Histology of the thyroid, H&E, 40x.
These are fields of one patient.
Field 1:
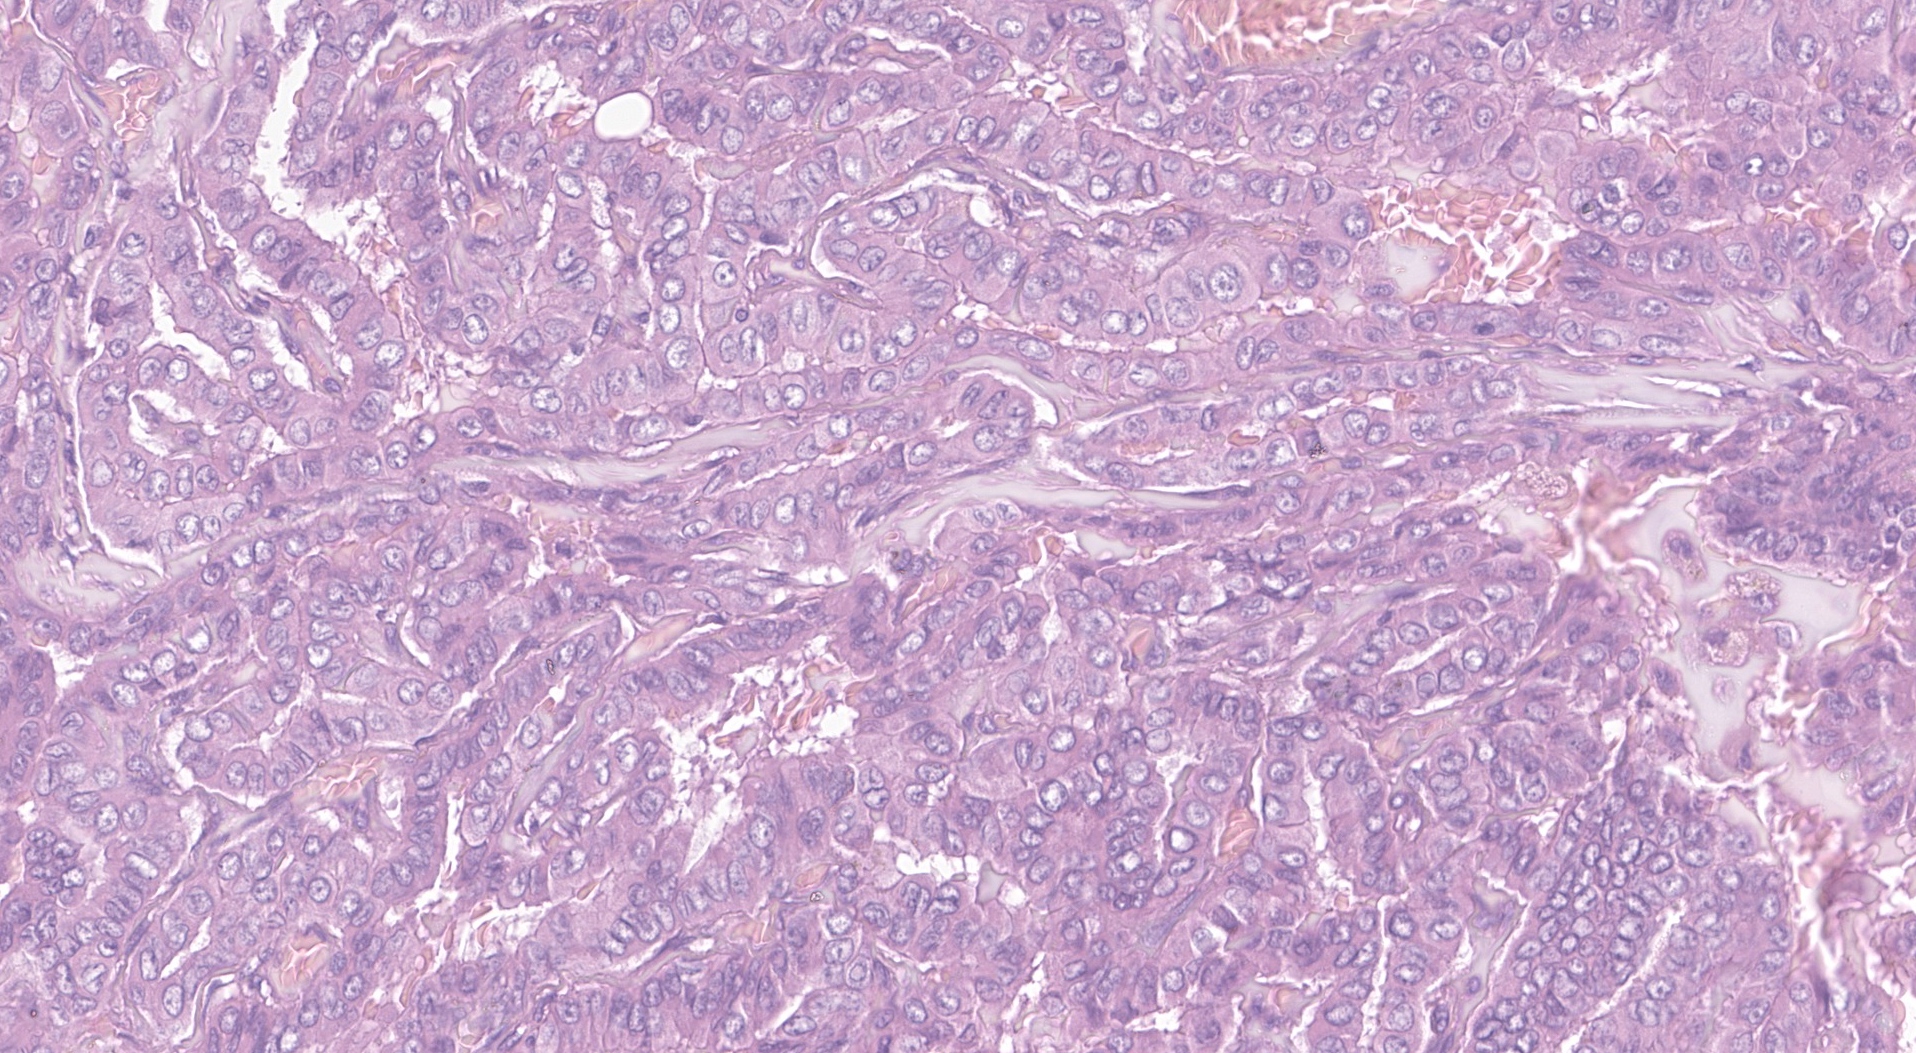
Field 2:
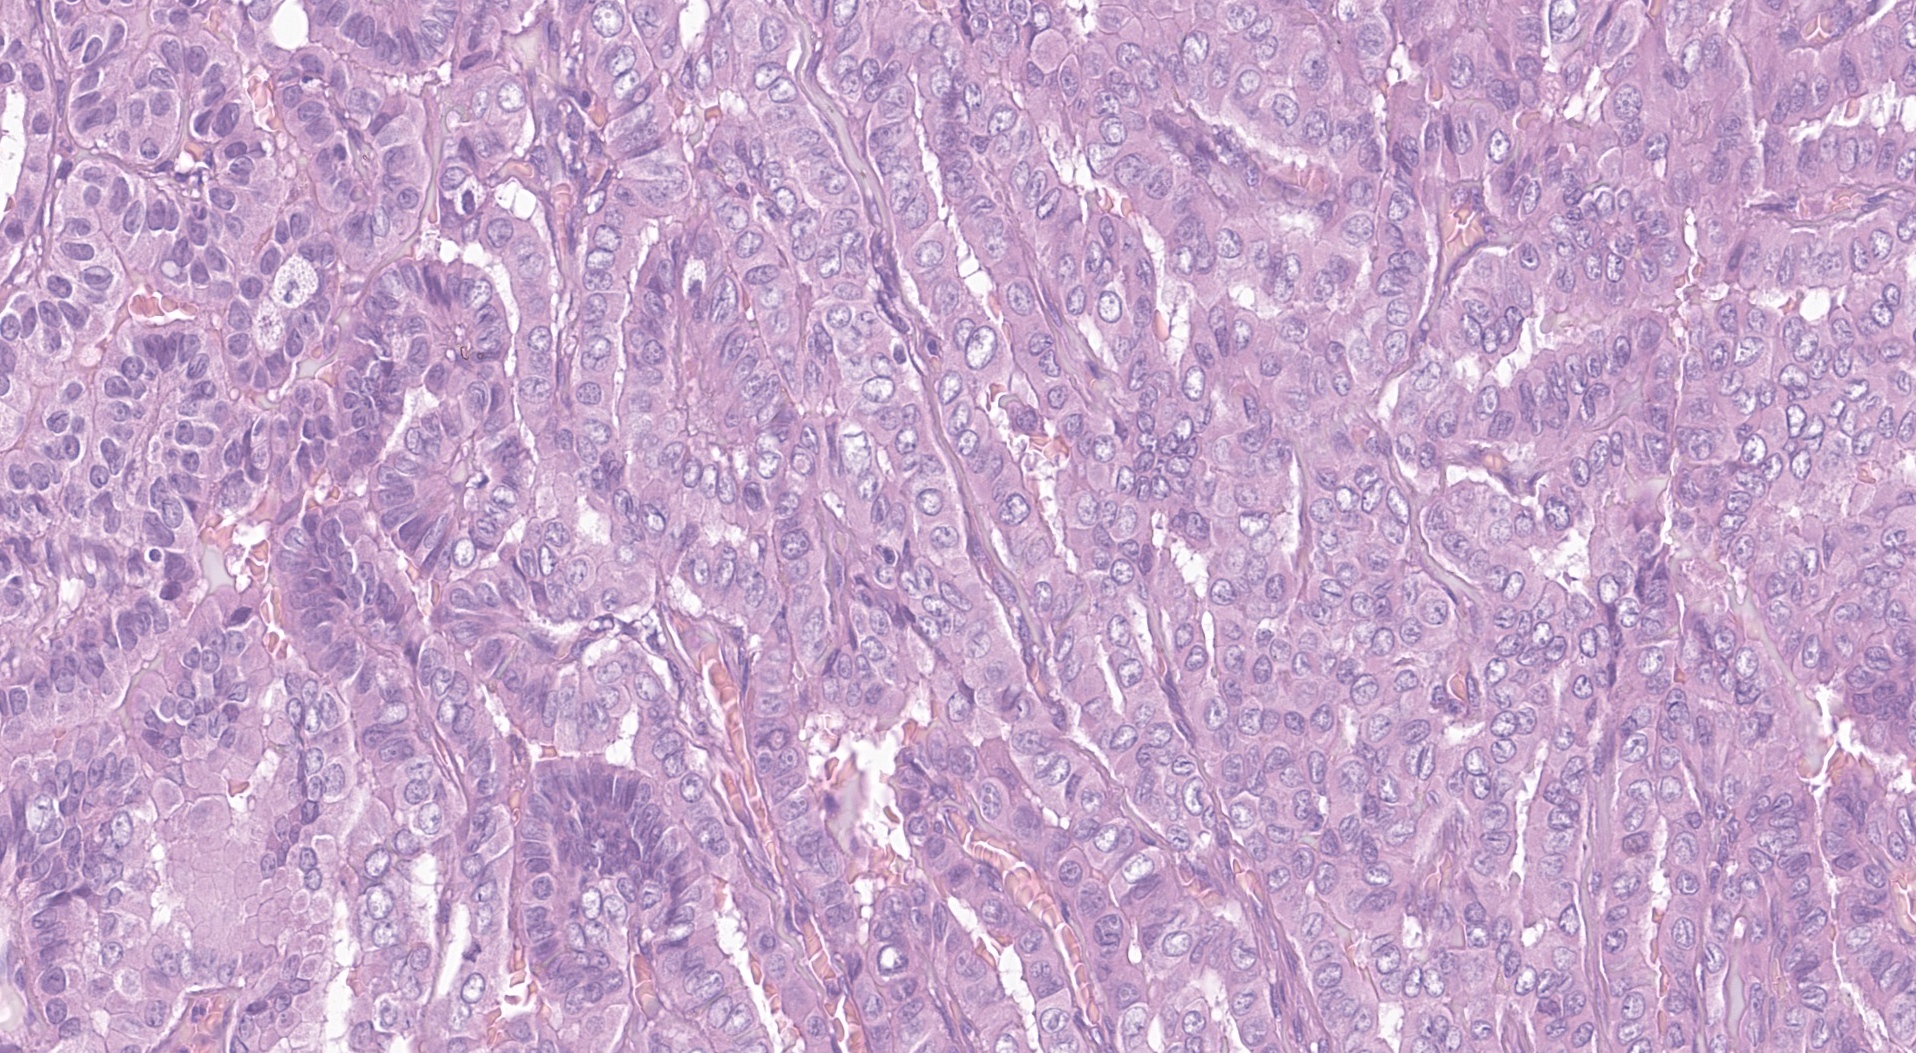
Field 1: features of papillary thyroid carcinoma.
Field 2: features of papillary thyroid carcinoma.